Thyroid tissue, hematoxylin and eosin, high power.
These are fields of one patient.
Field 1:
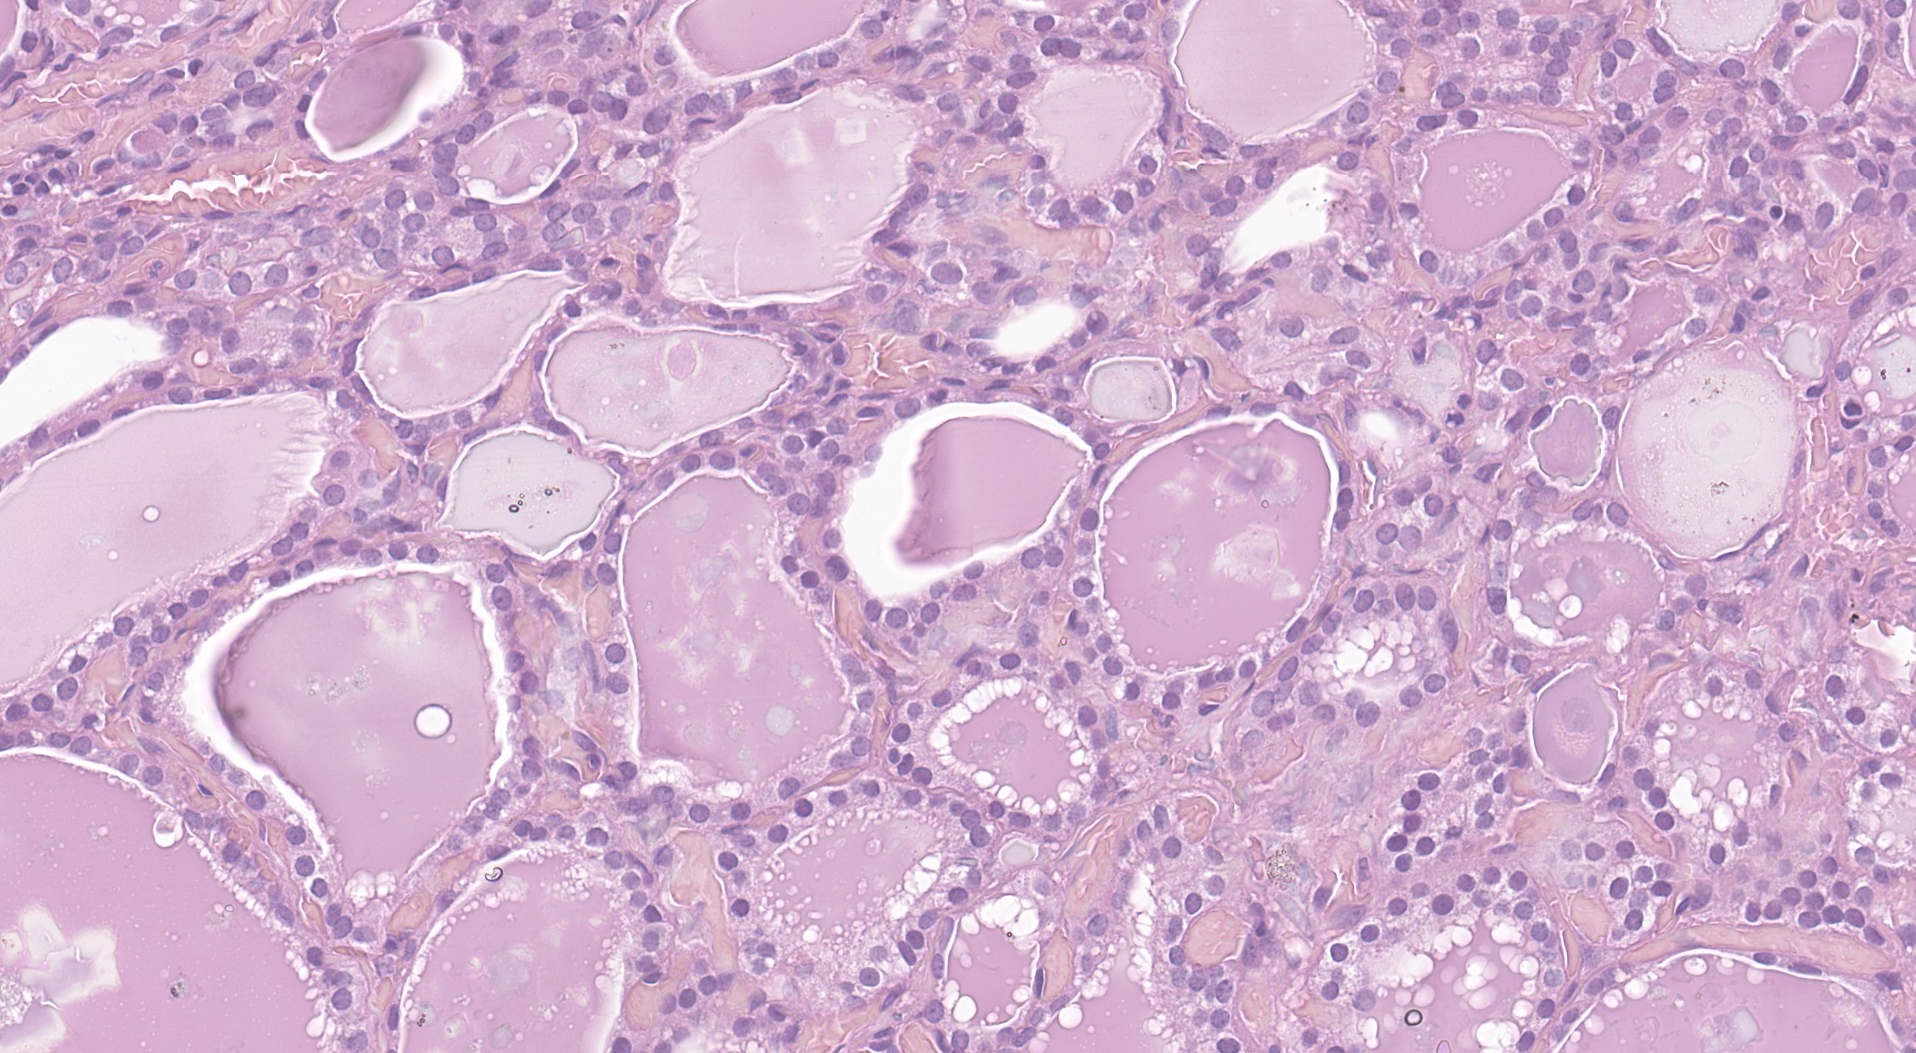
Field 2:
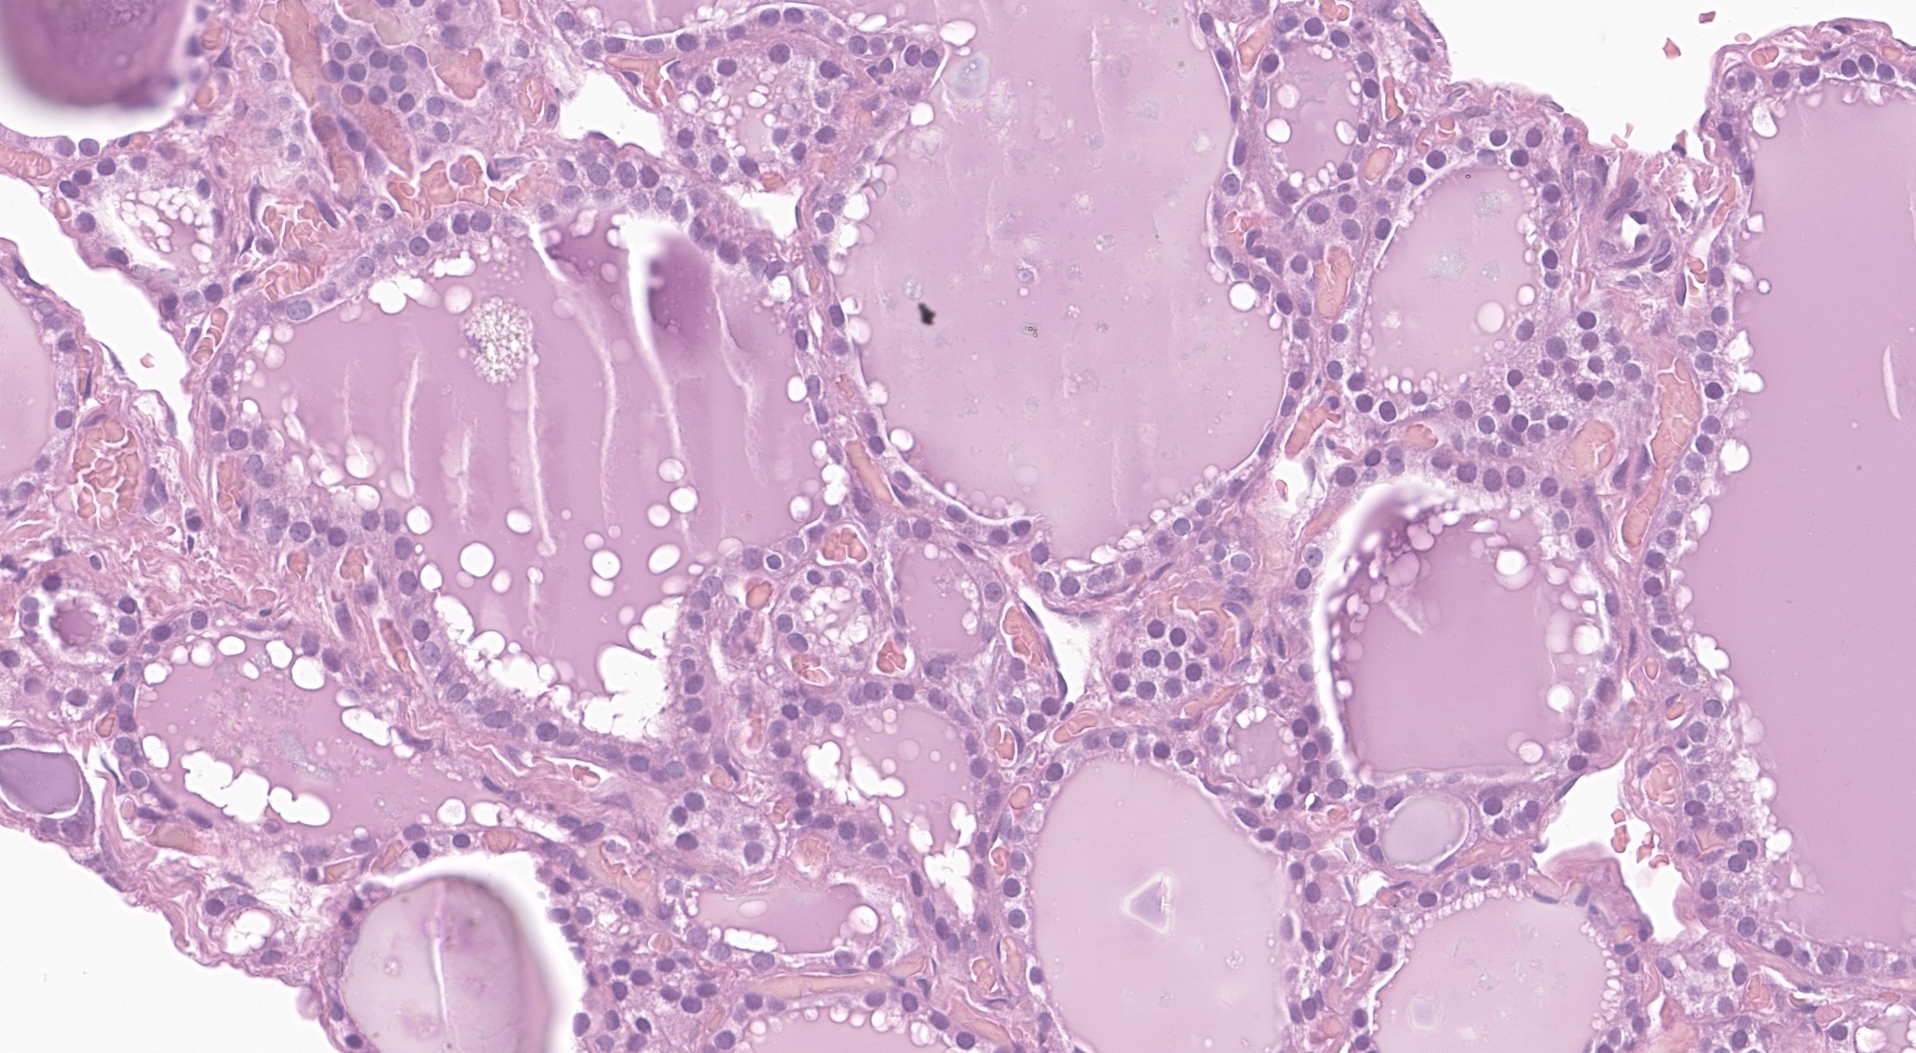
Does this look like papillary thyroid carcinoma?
No. There are no features of papillary thyroid carcinoma.